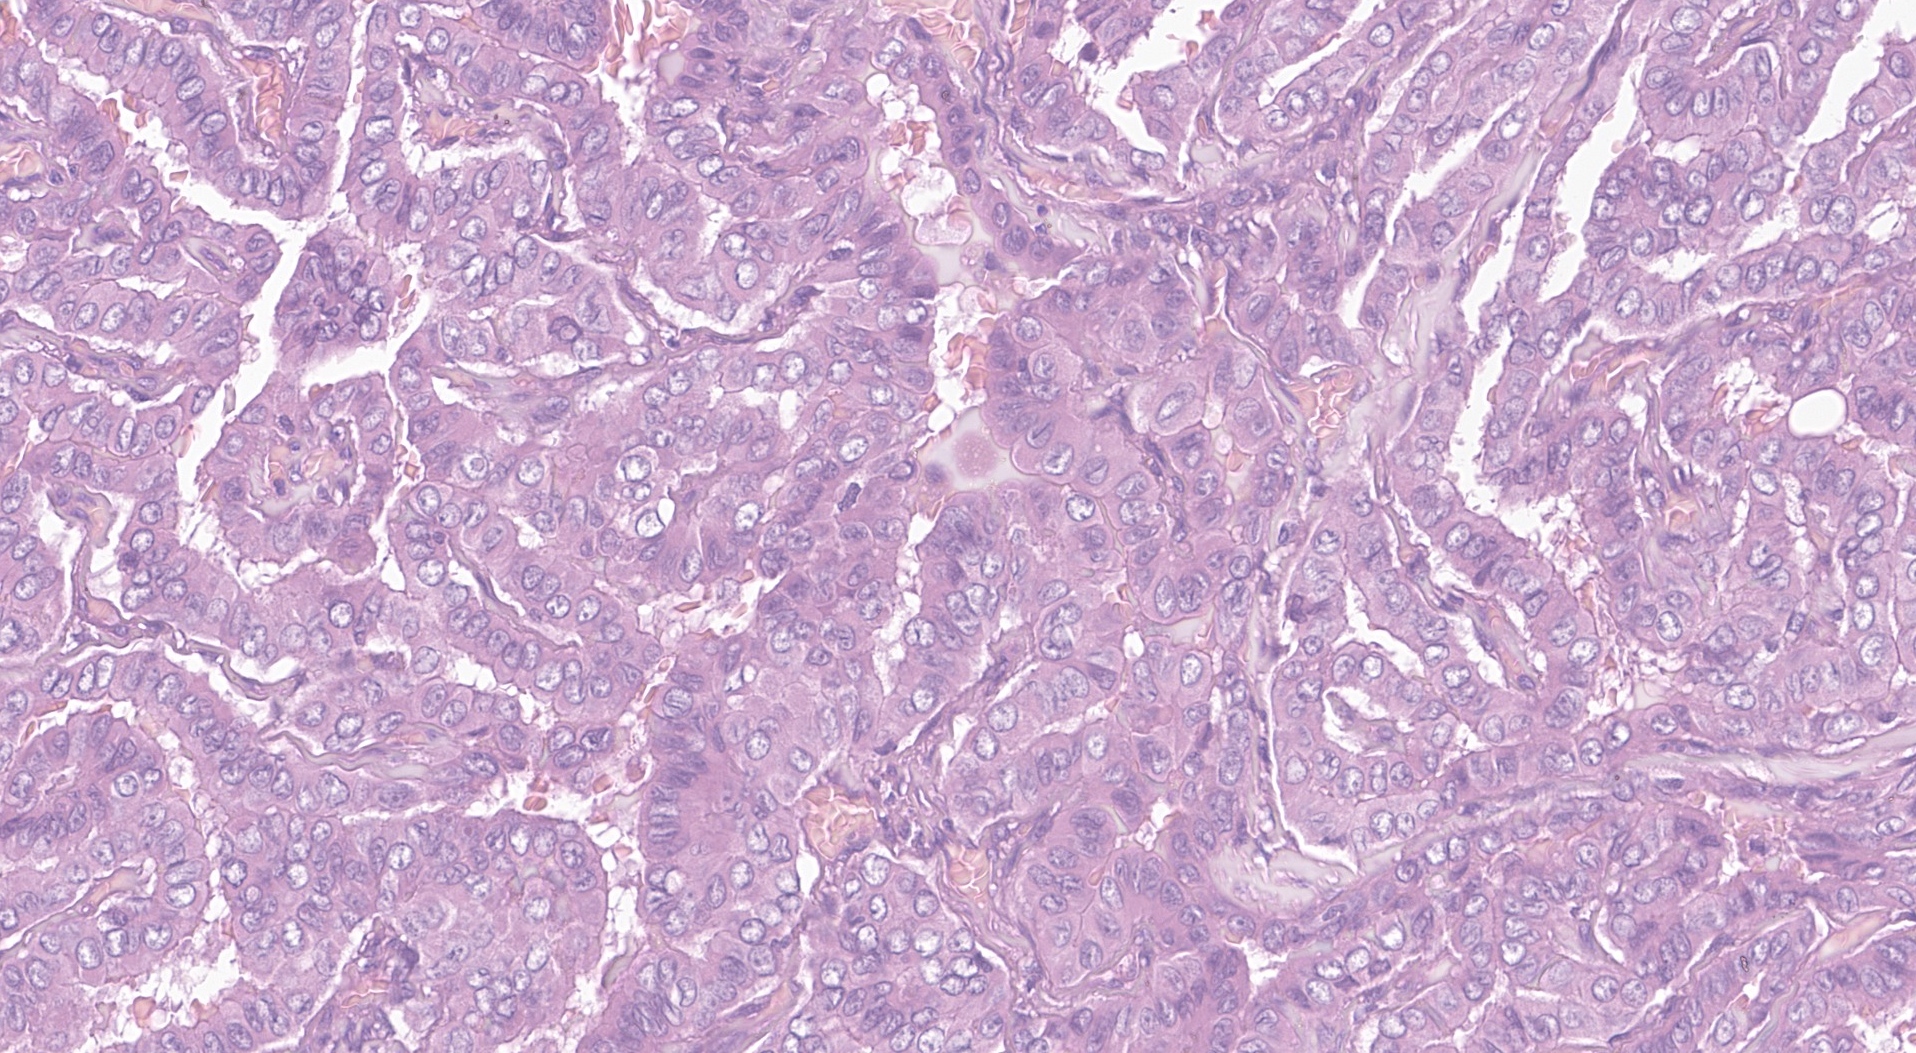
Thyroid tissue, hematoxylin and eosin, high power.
The appearance is that of papillary thyroid carcinoma.